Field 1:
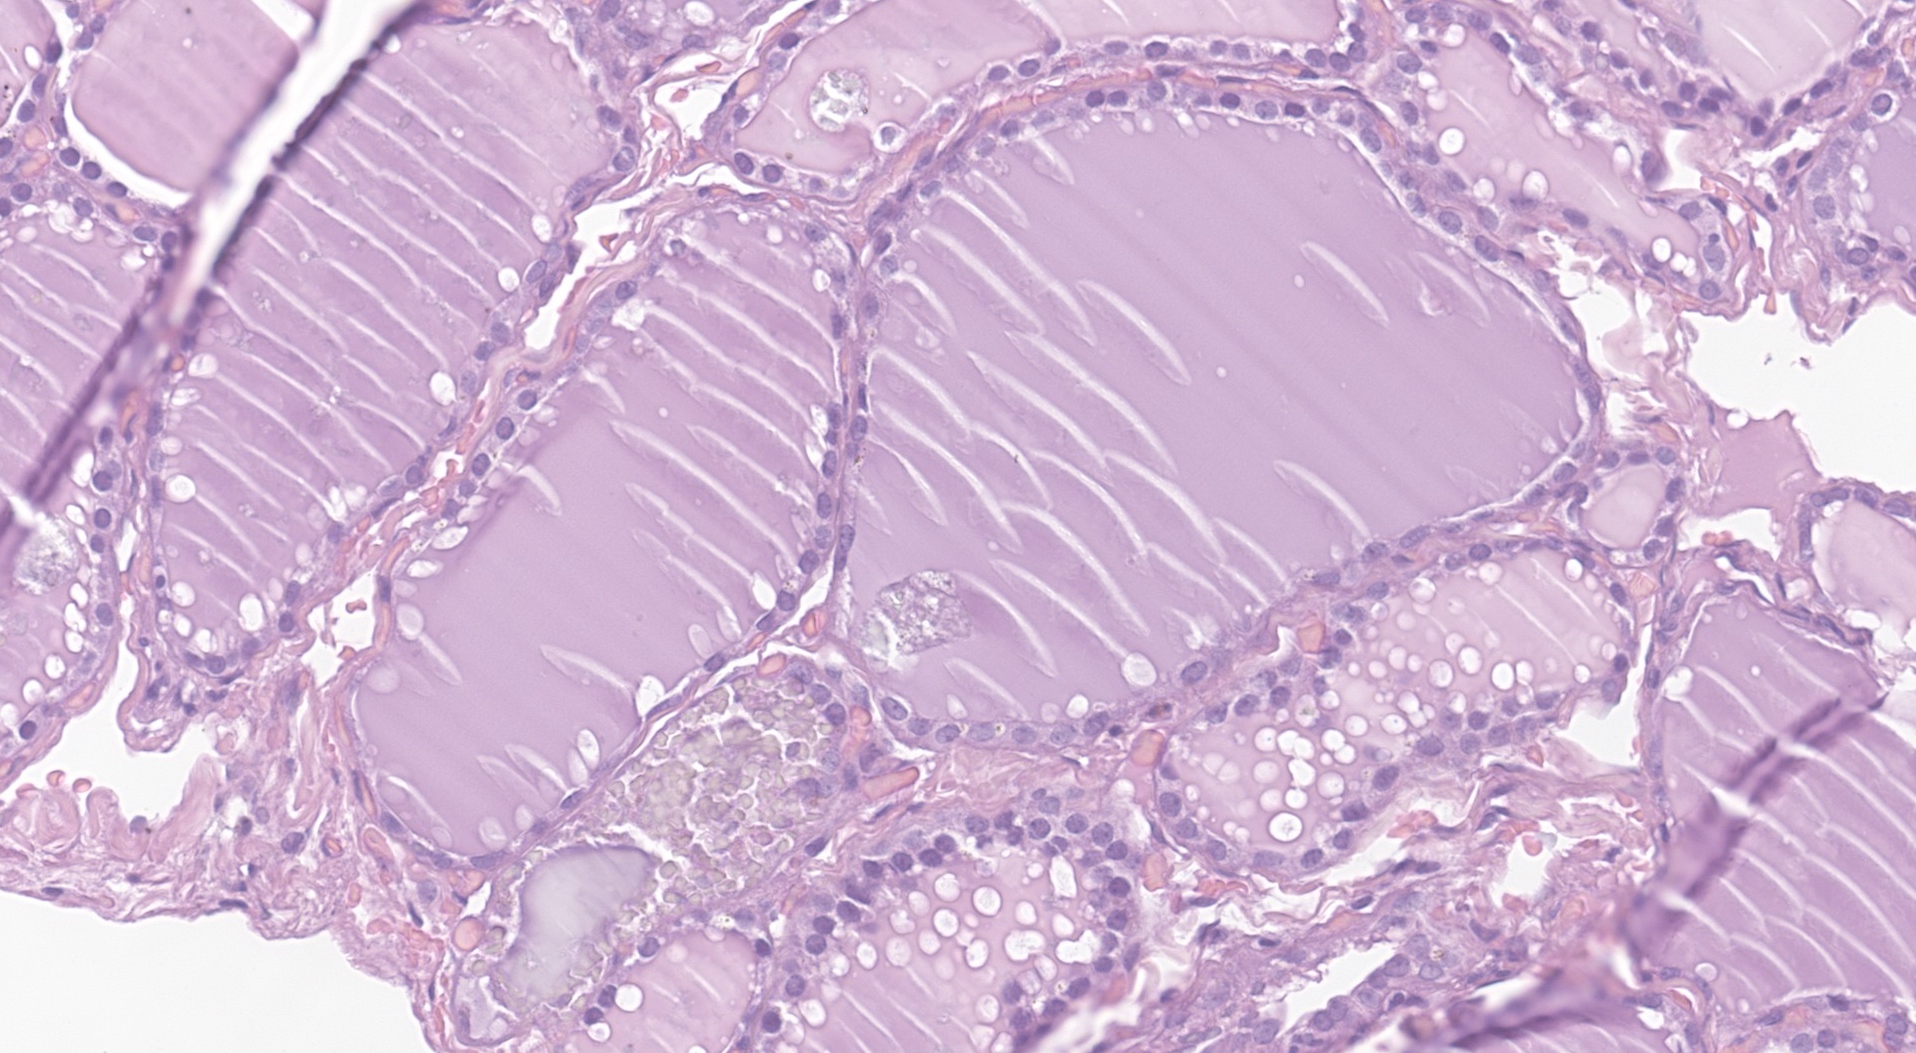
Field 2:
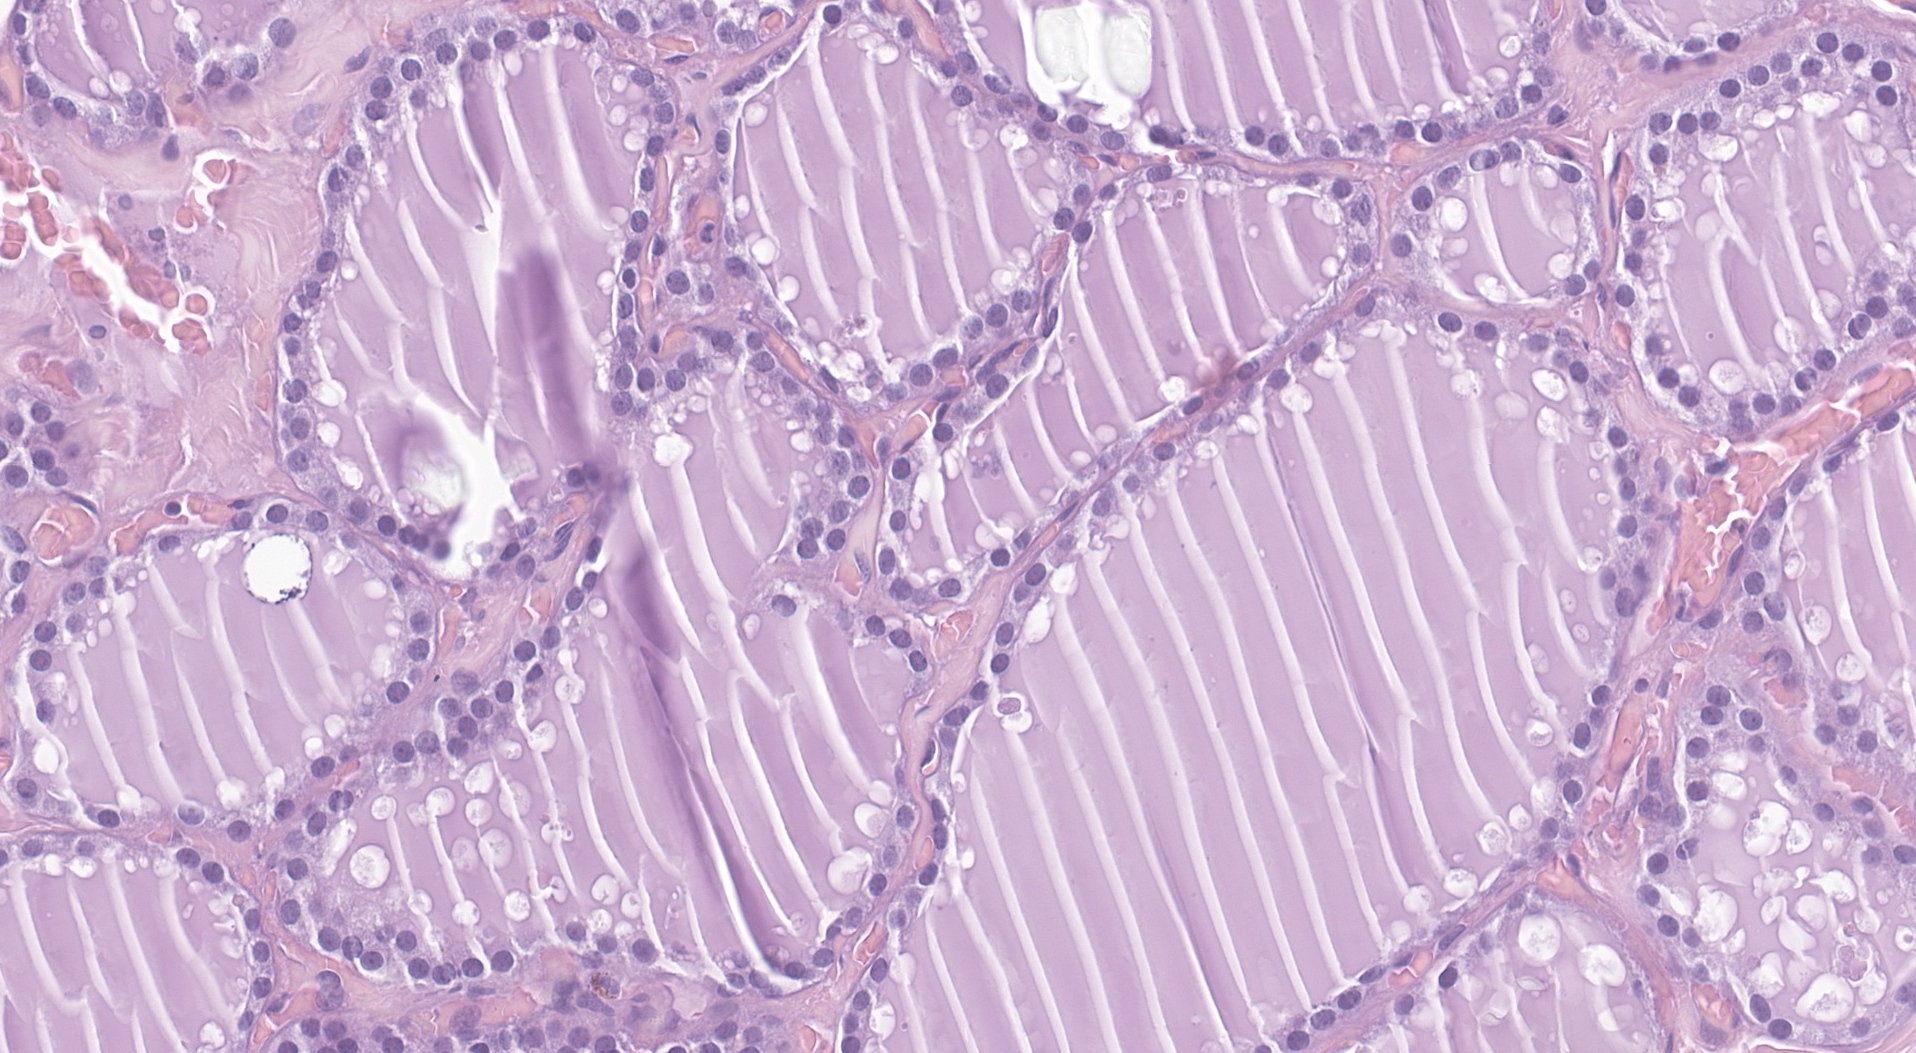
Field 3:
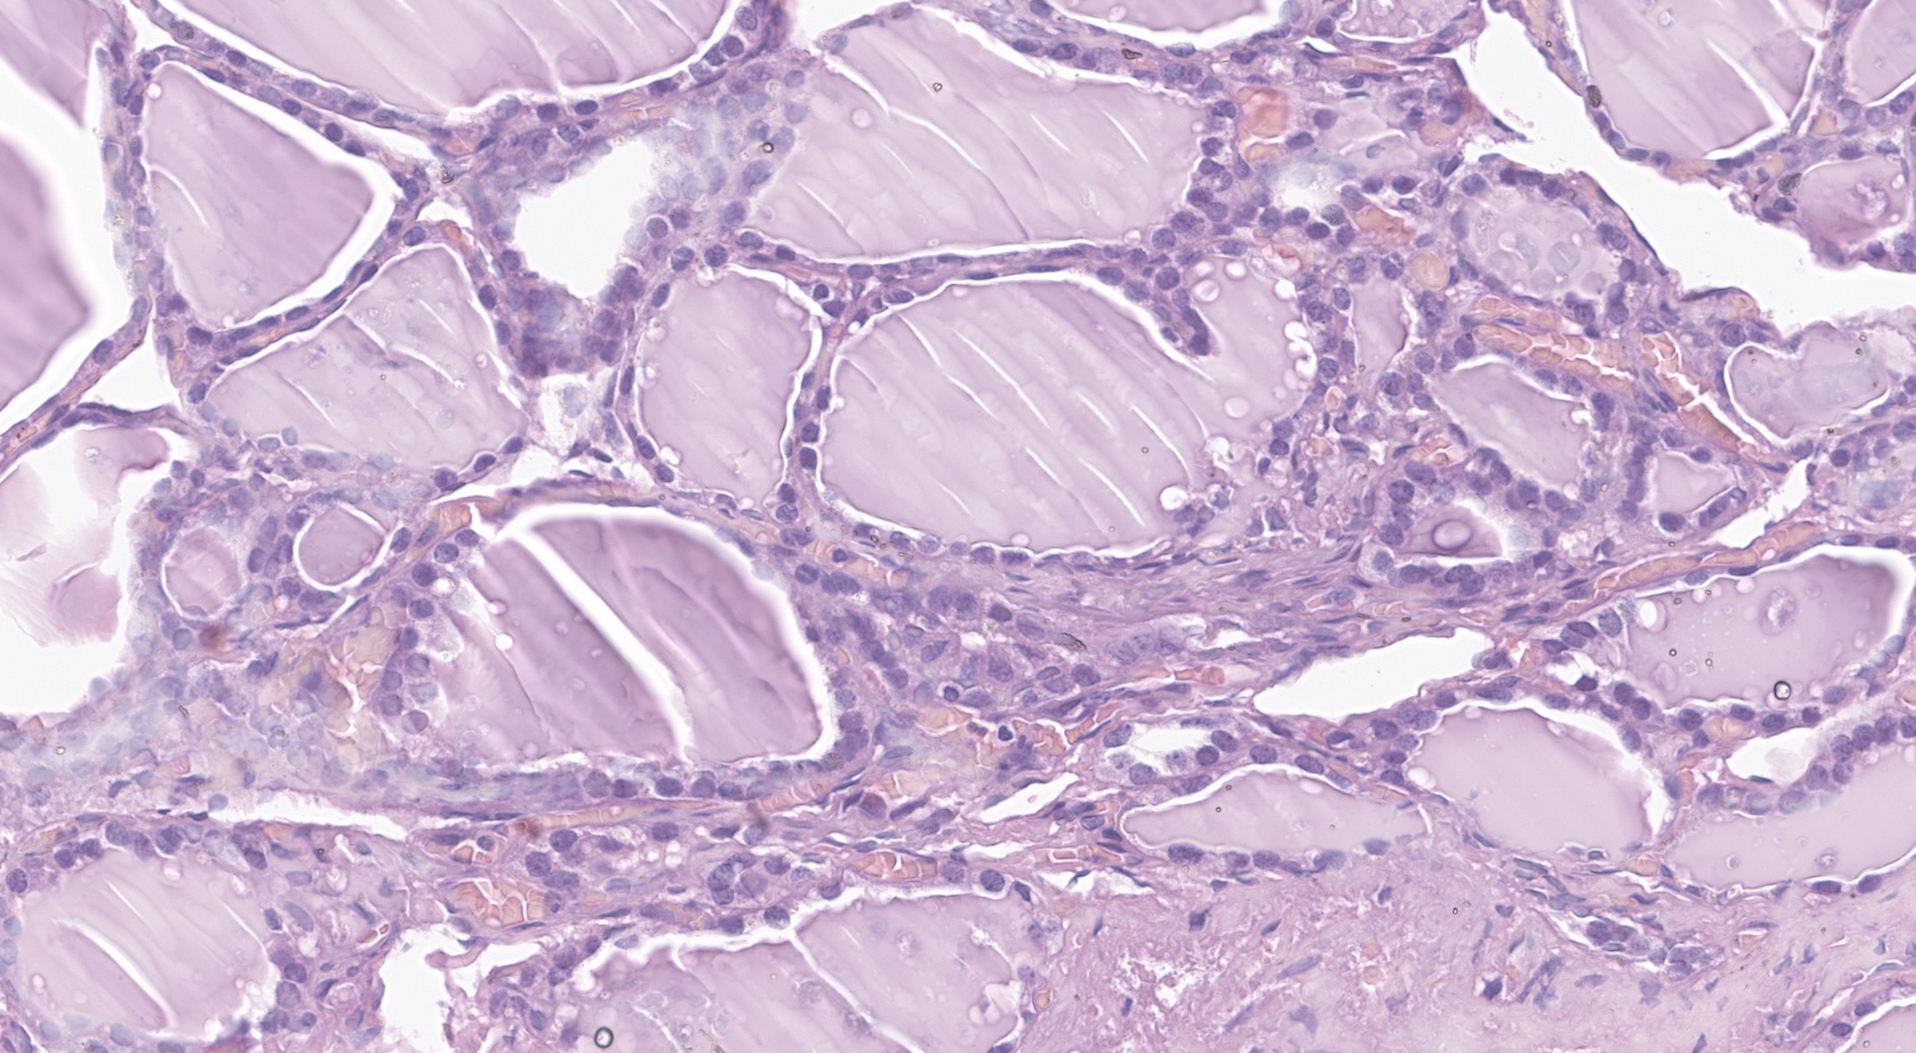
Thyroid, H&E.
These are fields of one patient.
Microscopy: no sign of papillary carcinoma.